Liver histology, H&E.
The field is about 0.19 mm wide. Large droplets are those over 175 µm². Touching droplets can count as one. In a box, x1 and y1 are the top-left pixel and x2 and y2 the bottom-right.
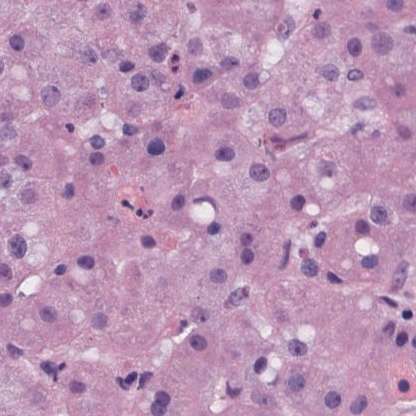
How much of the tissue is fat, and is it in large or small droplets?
About 2%.
Only small droplets, about 20 in all.